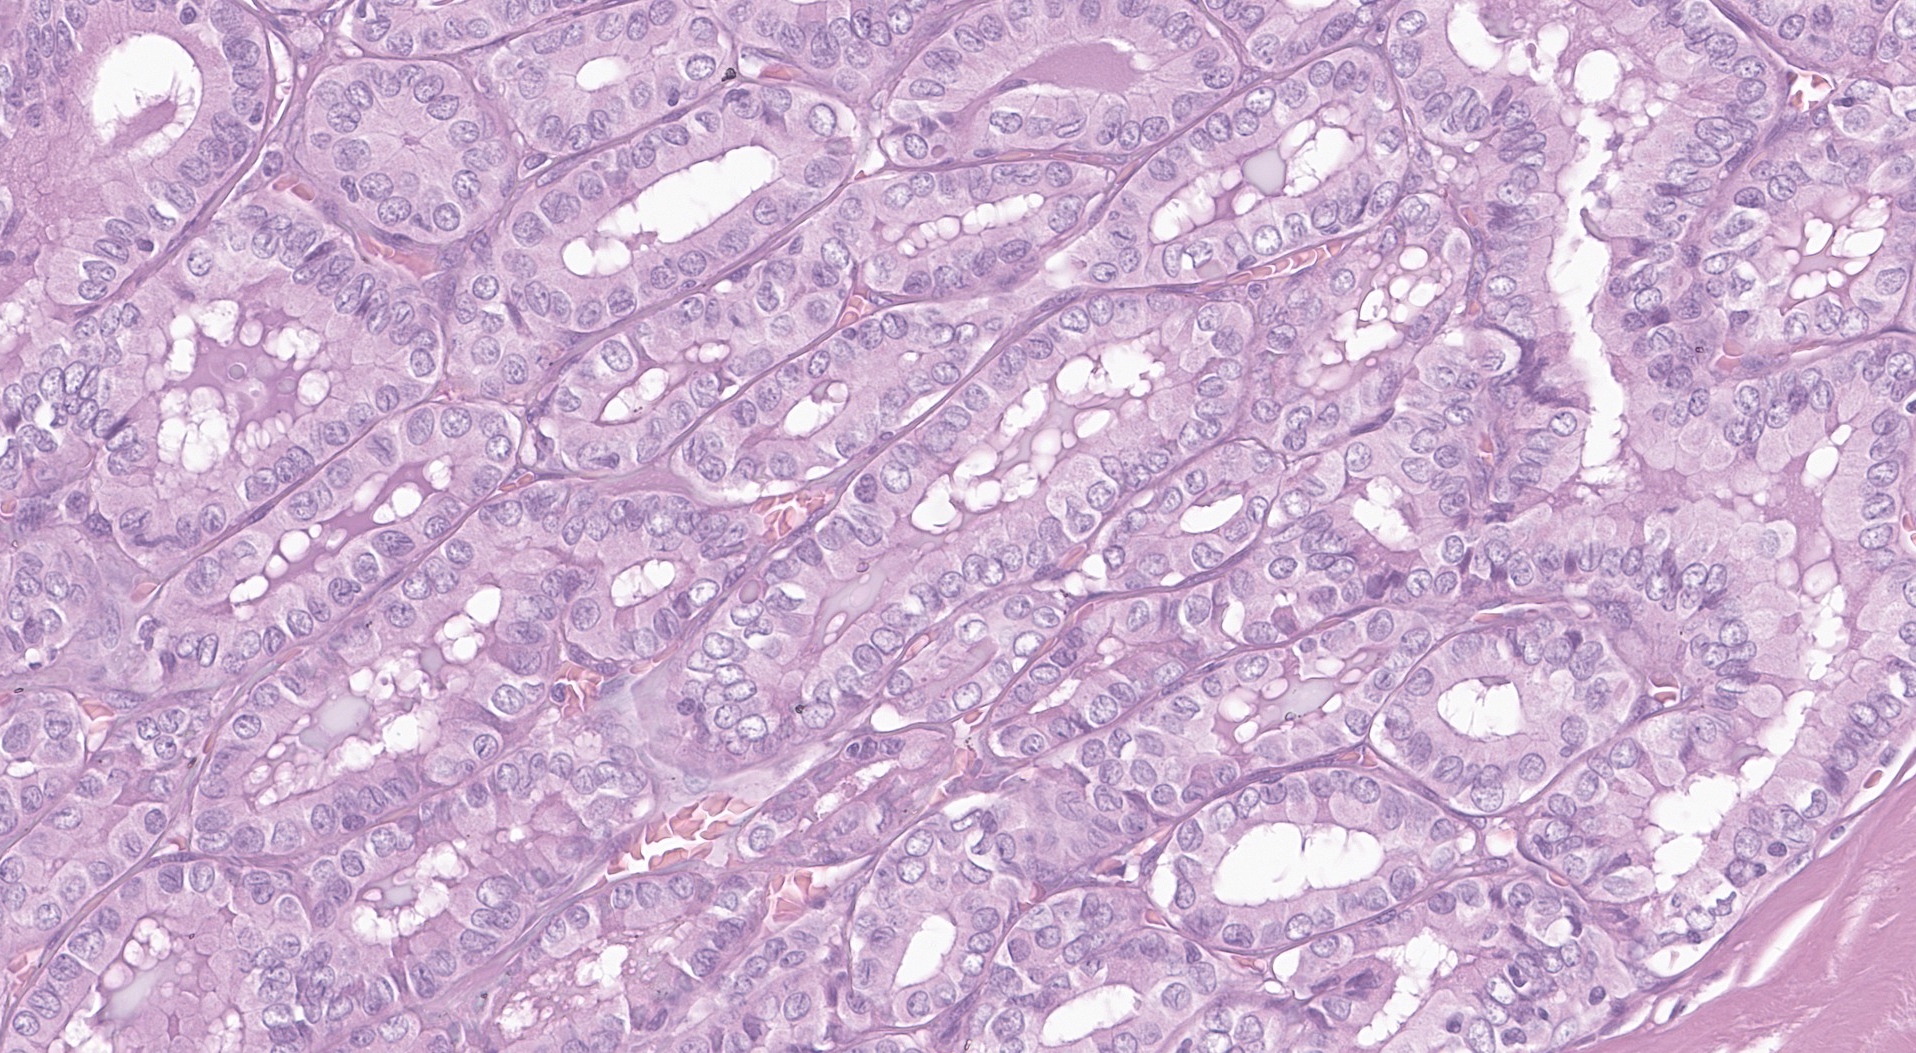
Histology of the thyroid, H&E, 40x.
The findings are consistent with papillary carcinoma of the thyroid.